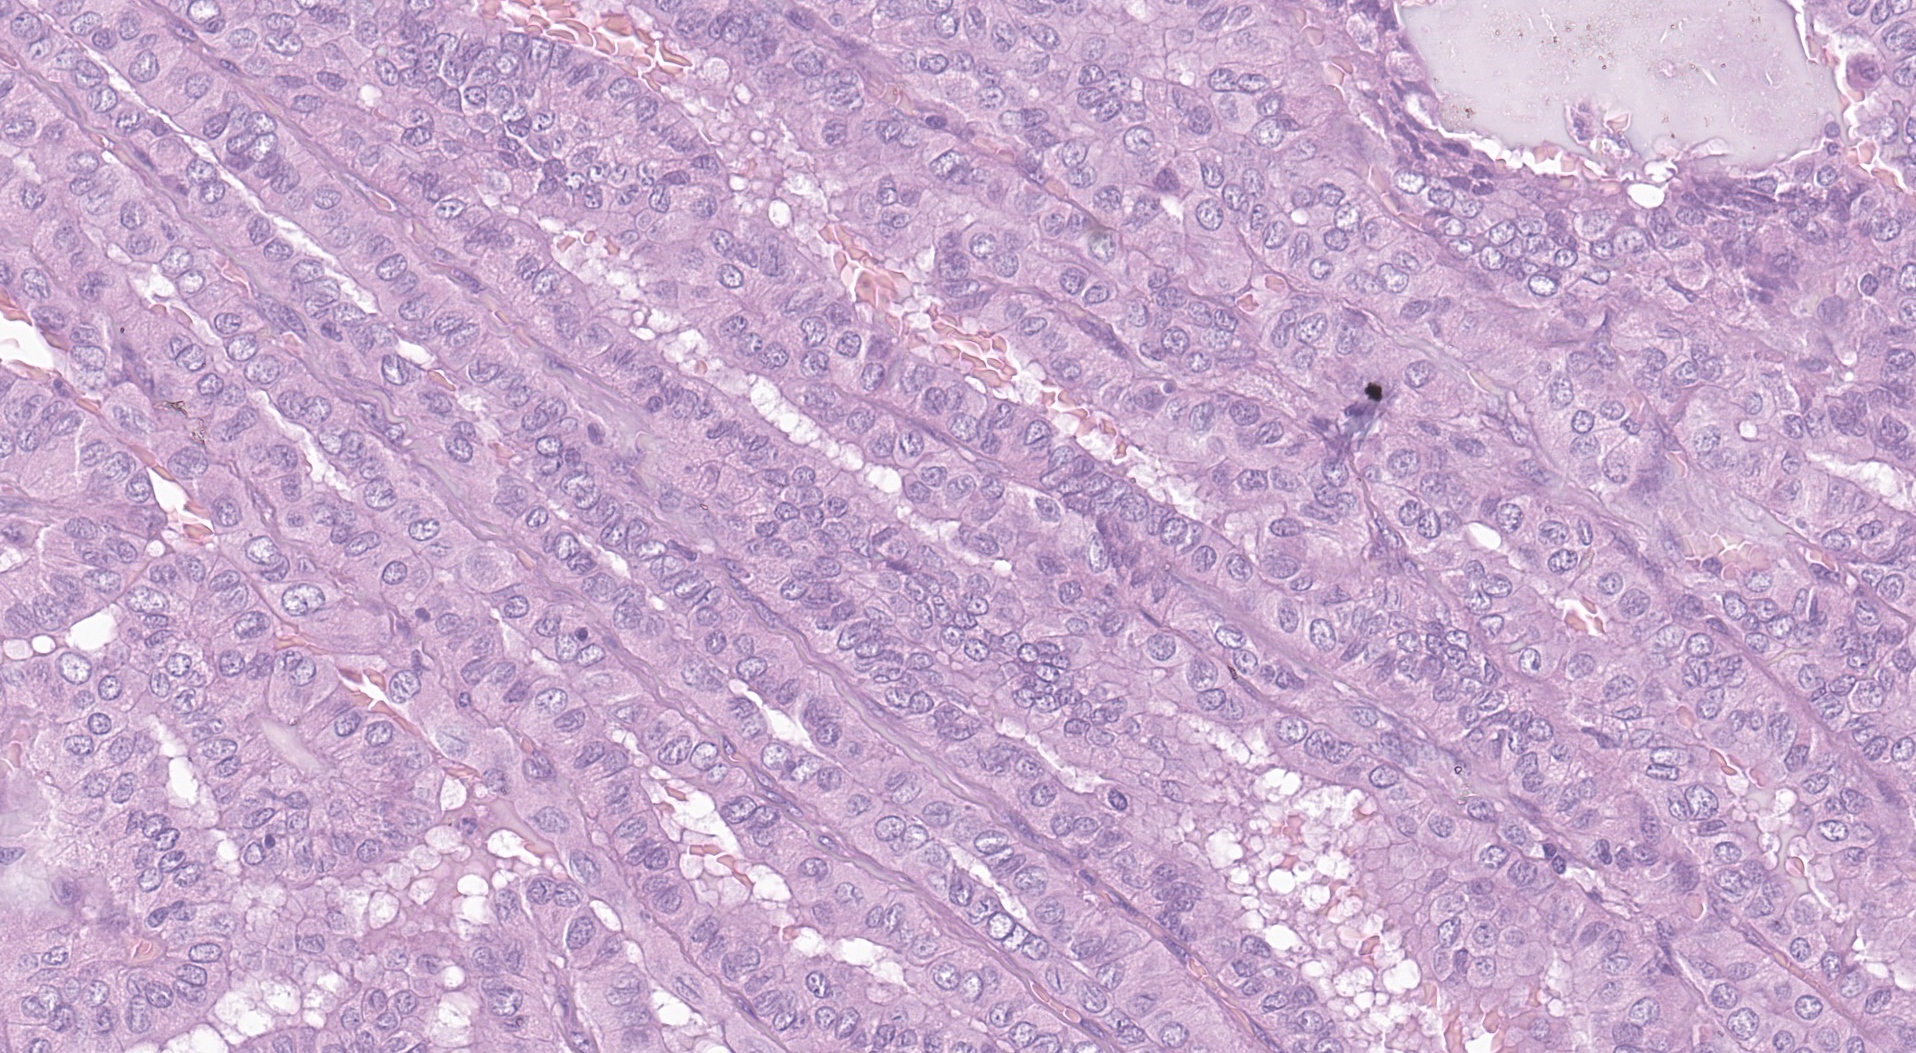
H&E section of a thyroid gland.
The tissue shows features of papillary thyroid carcinoma.